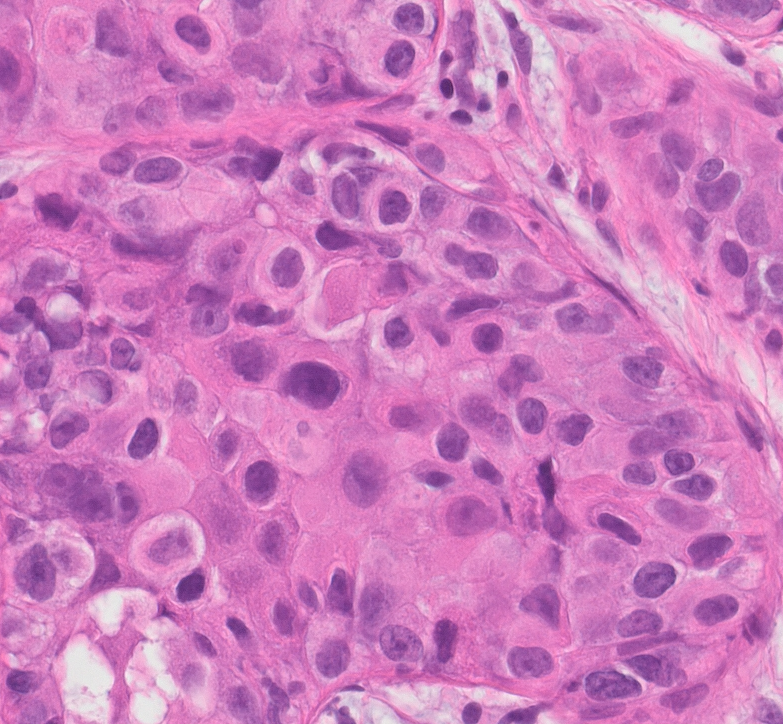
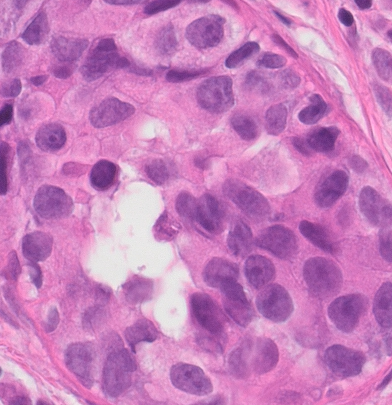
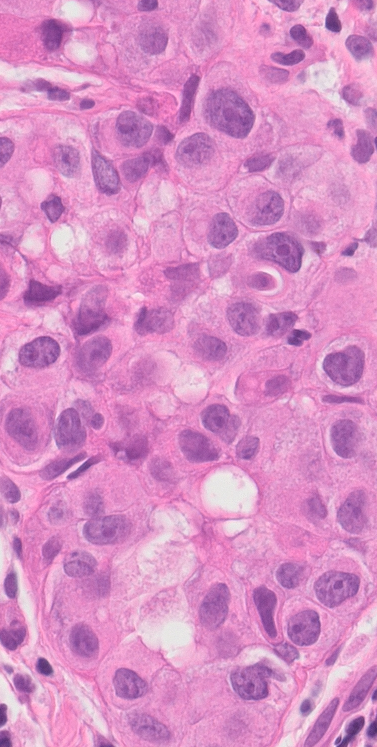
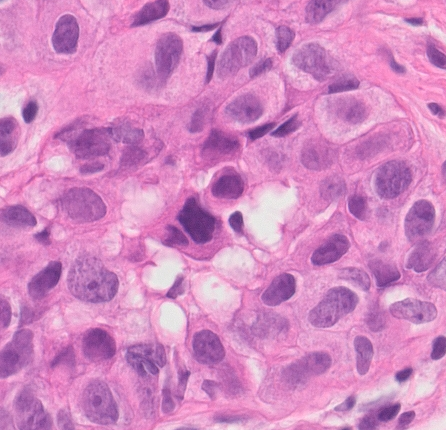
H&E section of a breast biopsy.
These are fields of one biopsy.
Intraductal lesion: ductal carcinoma in situ, nuclear grade 3.